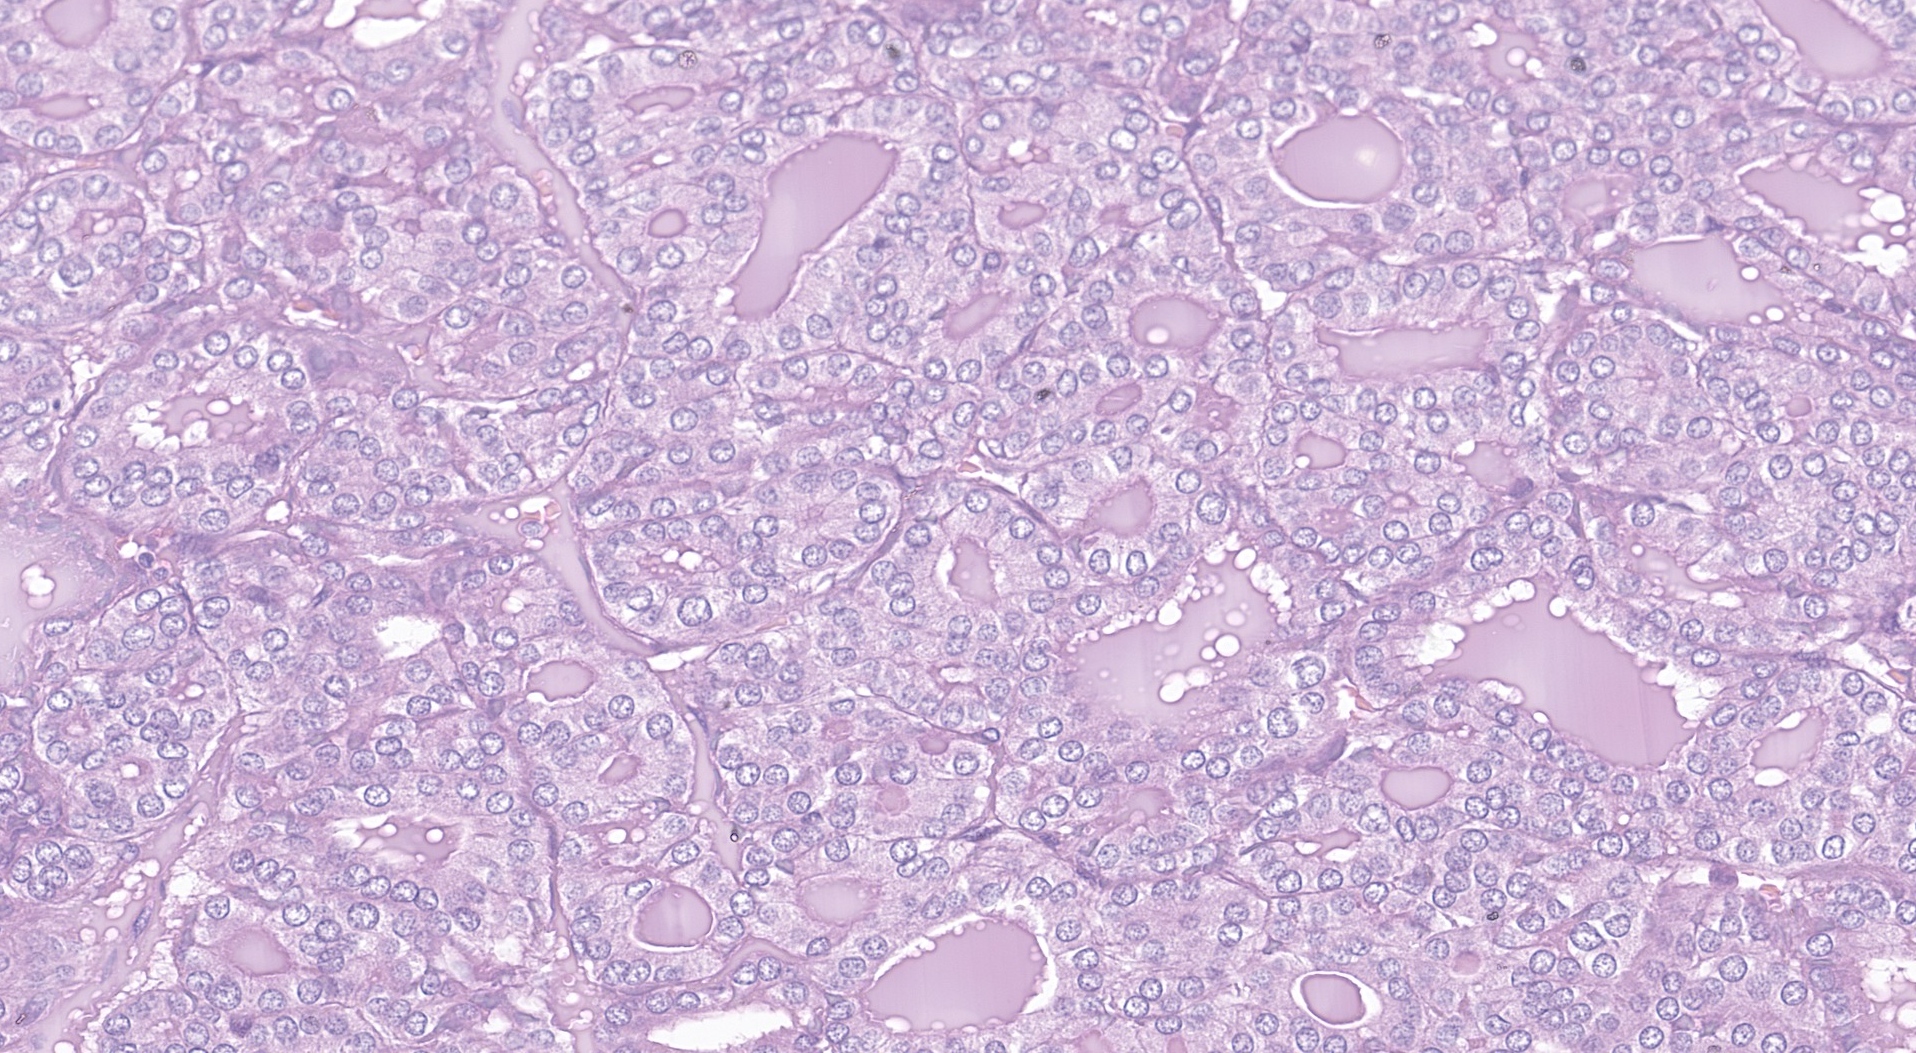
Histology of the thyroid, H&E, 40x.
Microscopy: features of papillary thyroid carcinoma (PTC).